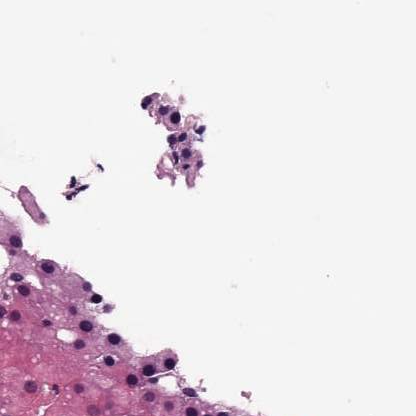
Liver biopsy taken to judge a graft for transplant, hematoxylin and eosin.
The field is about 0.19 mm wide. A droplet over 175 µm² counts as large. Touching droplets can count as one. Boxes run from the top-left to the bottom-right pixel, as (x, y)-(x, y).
Steatosis: about 1.7% of the tissue area
Pattern: only small droplets
Droplets: 10 small fat droplets